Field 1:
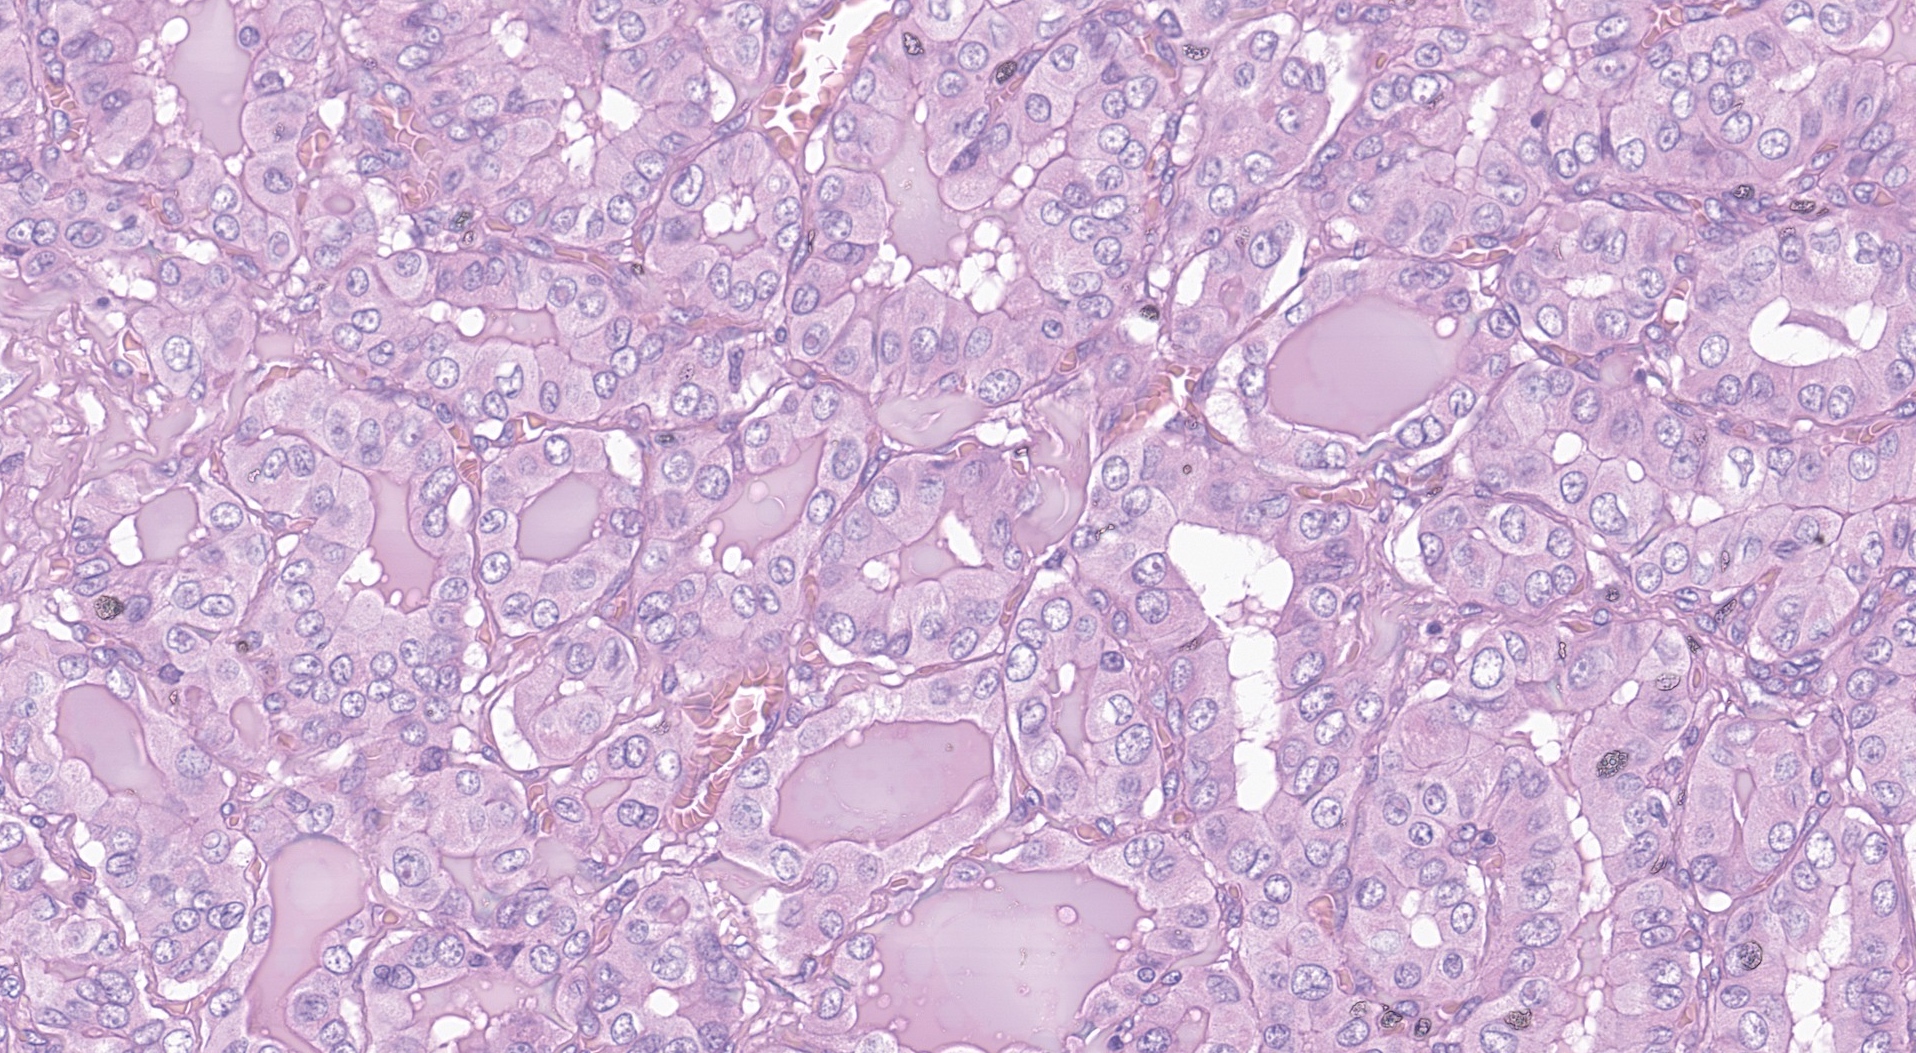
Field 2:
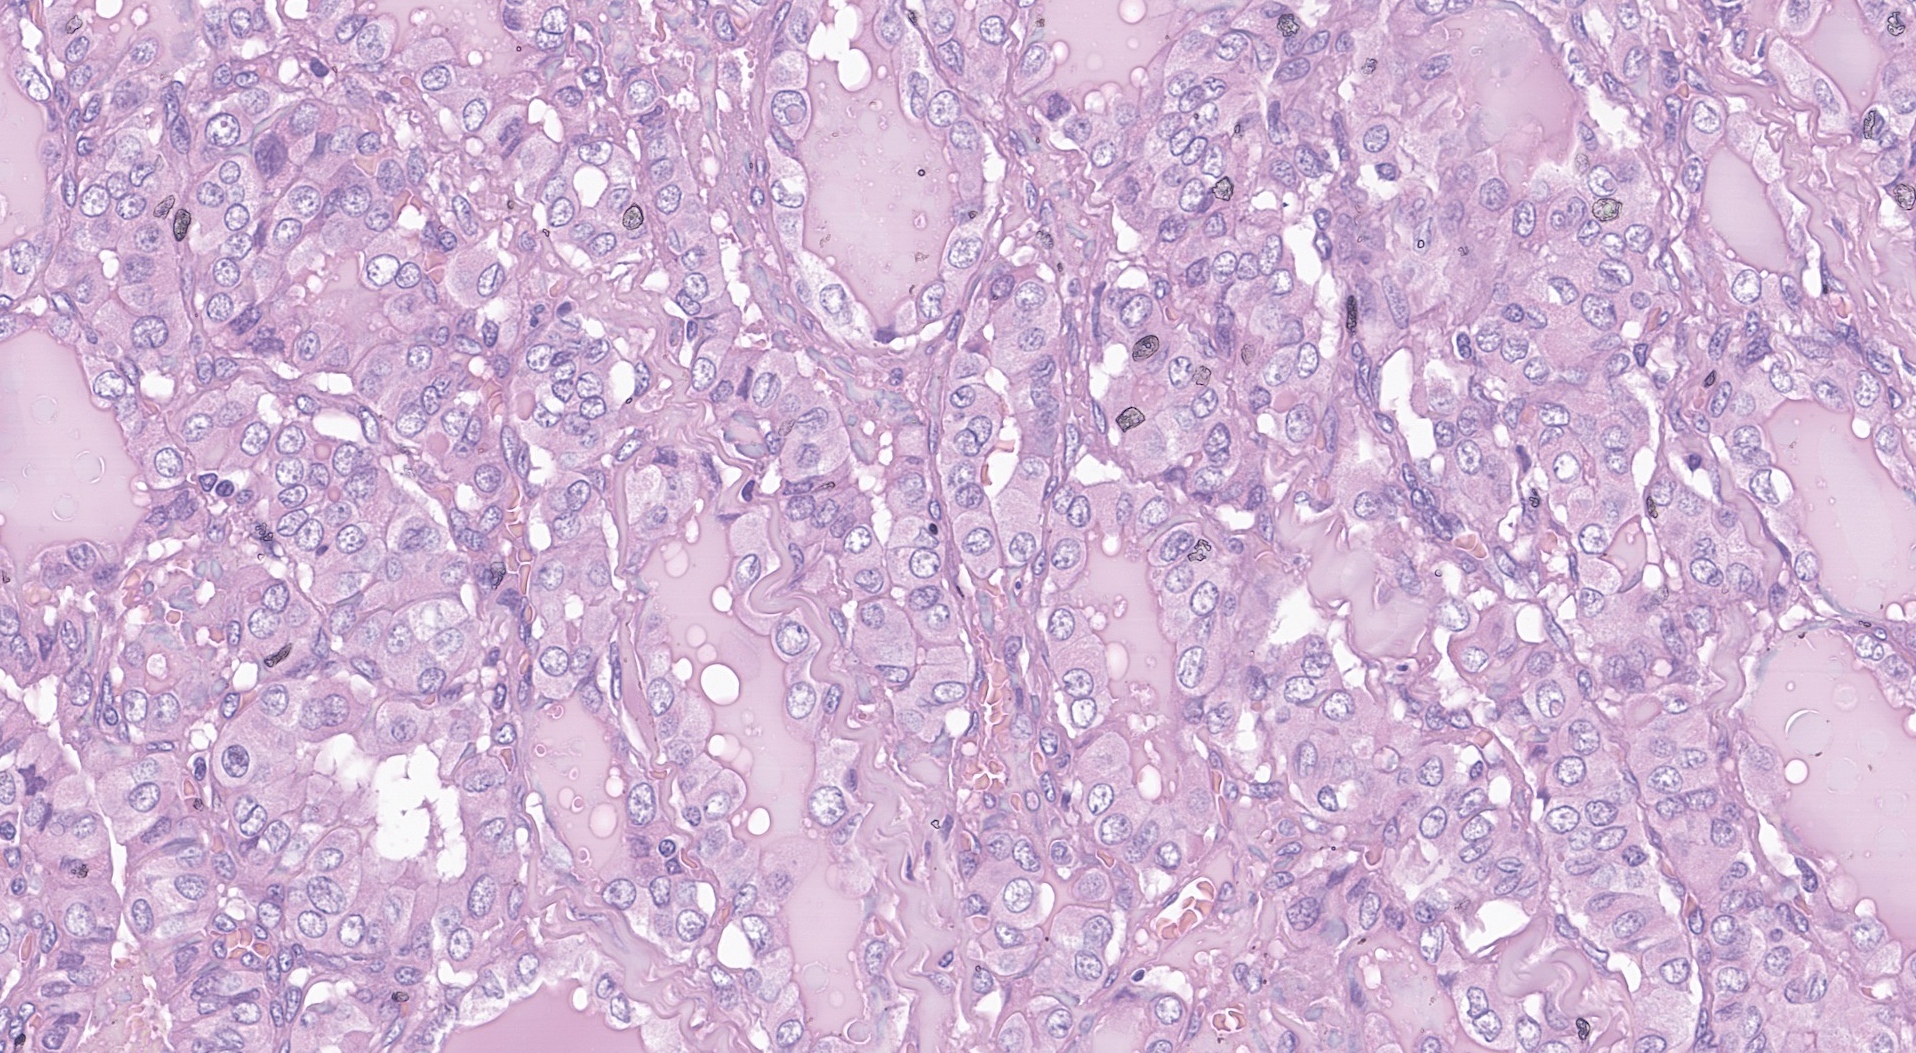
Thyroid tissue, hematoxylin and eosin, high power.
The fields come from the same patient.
Microscopy: features of papillary thyroid carcinoma.